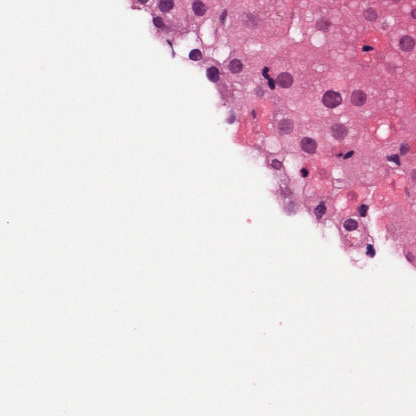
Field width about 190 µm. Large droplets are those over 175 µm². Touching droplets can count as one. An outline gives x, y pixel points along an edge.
Liver biopsy taken to judge a graft for transplant, hematoxylin and eosin.
Fat droplets take up about 4% of the tissue in this field, only small droplets, about 15 in all.